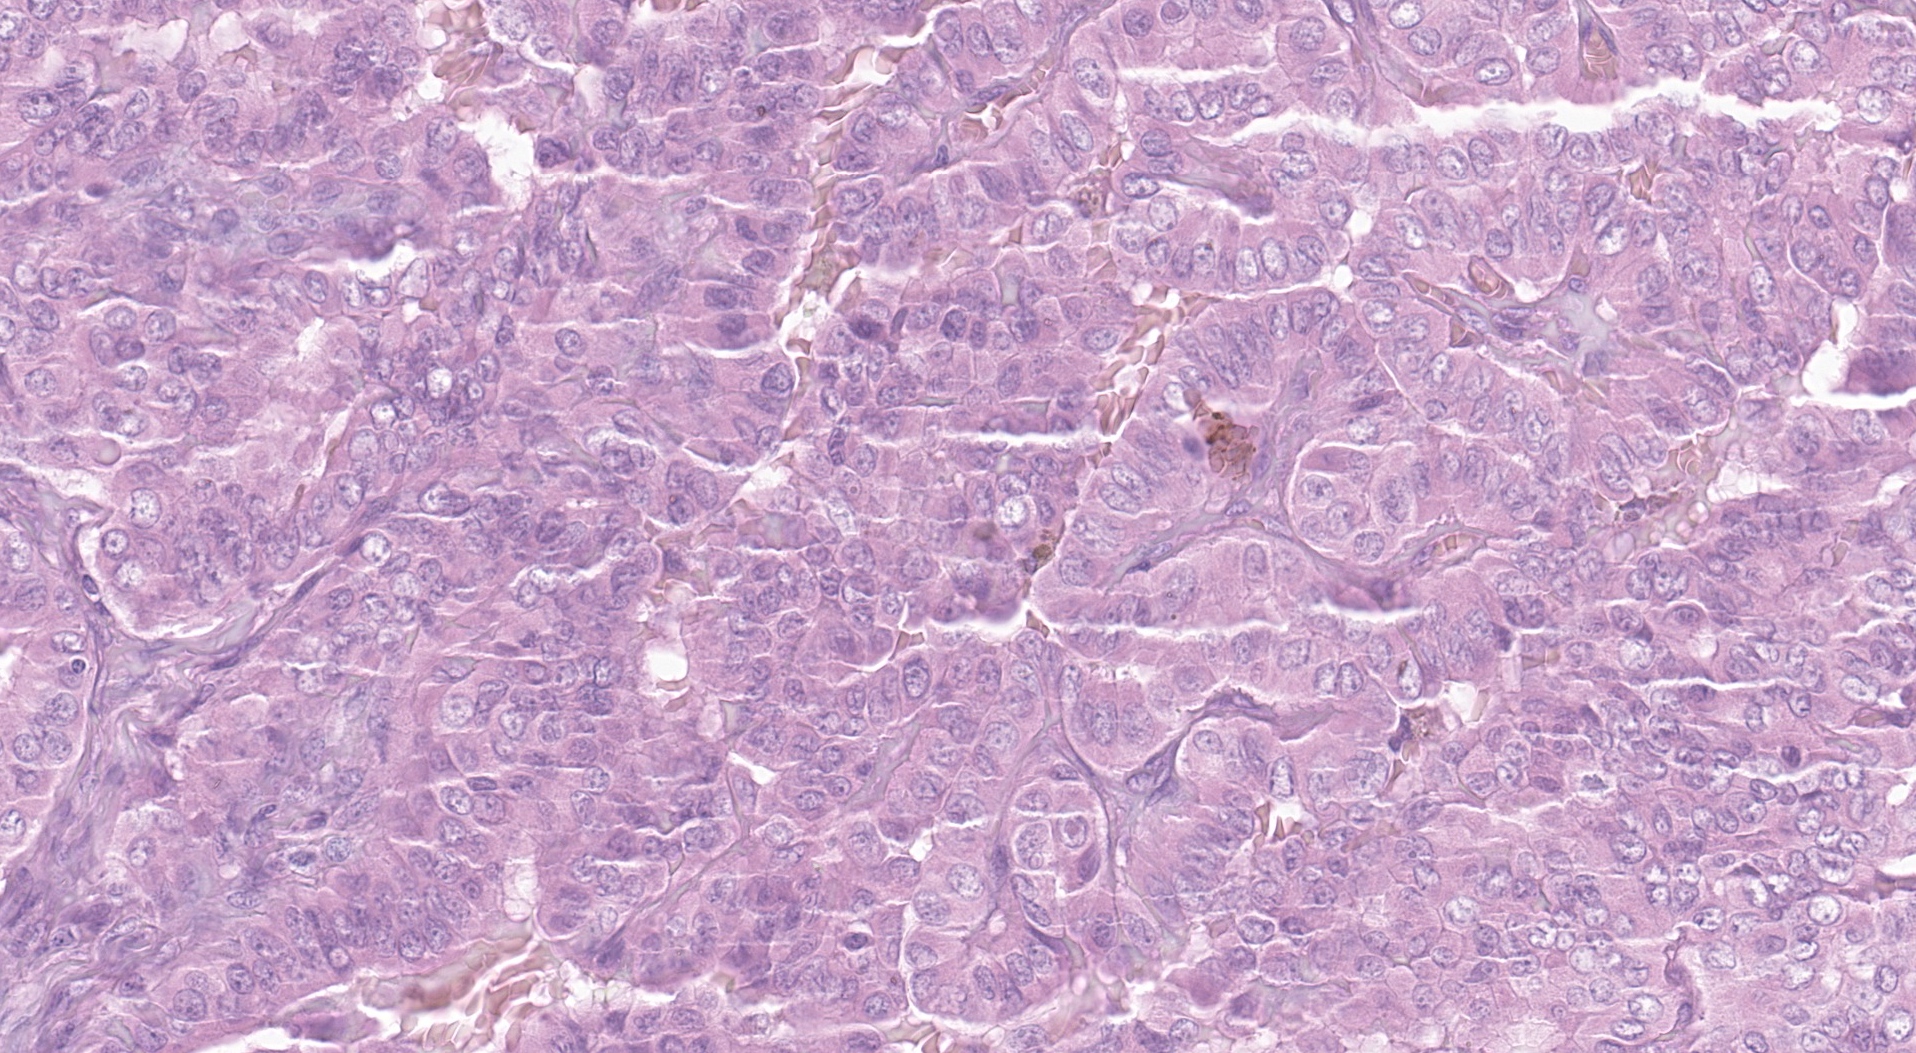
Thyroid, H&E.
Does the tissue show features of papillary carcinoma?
Yes. The appearance is that of papillary thyroid carcinoma.